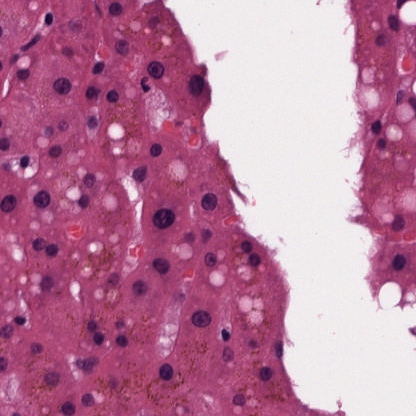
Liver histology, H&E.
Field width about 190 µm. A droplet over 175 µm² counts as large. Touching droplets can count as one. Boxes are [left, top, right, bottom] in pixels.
Fat droplets take up about 4% of the tissue in this field, mostly small droplets by area: 1 large droplet (about 0.8% of the tissue) and about 35 small droplets.
The large droplet:
[368, 188, 415, 221]